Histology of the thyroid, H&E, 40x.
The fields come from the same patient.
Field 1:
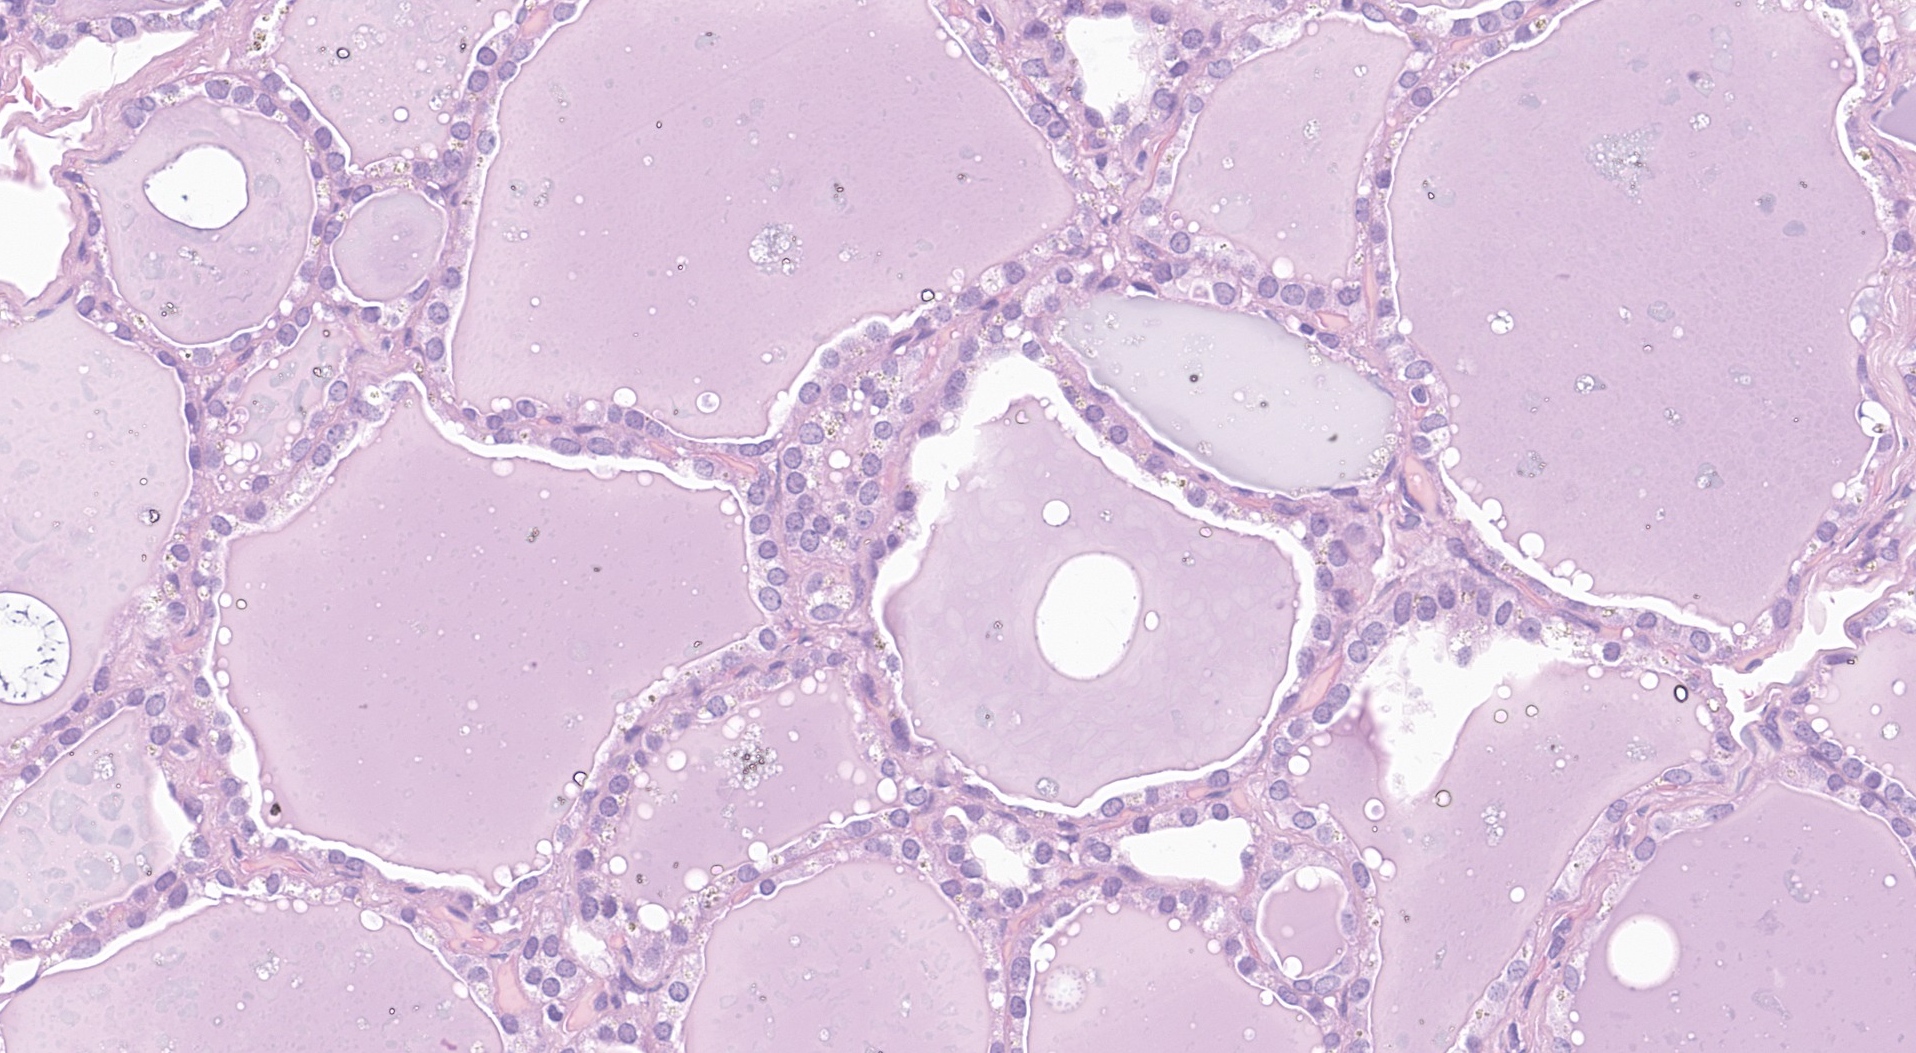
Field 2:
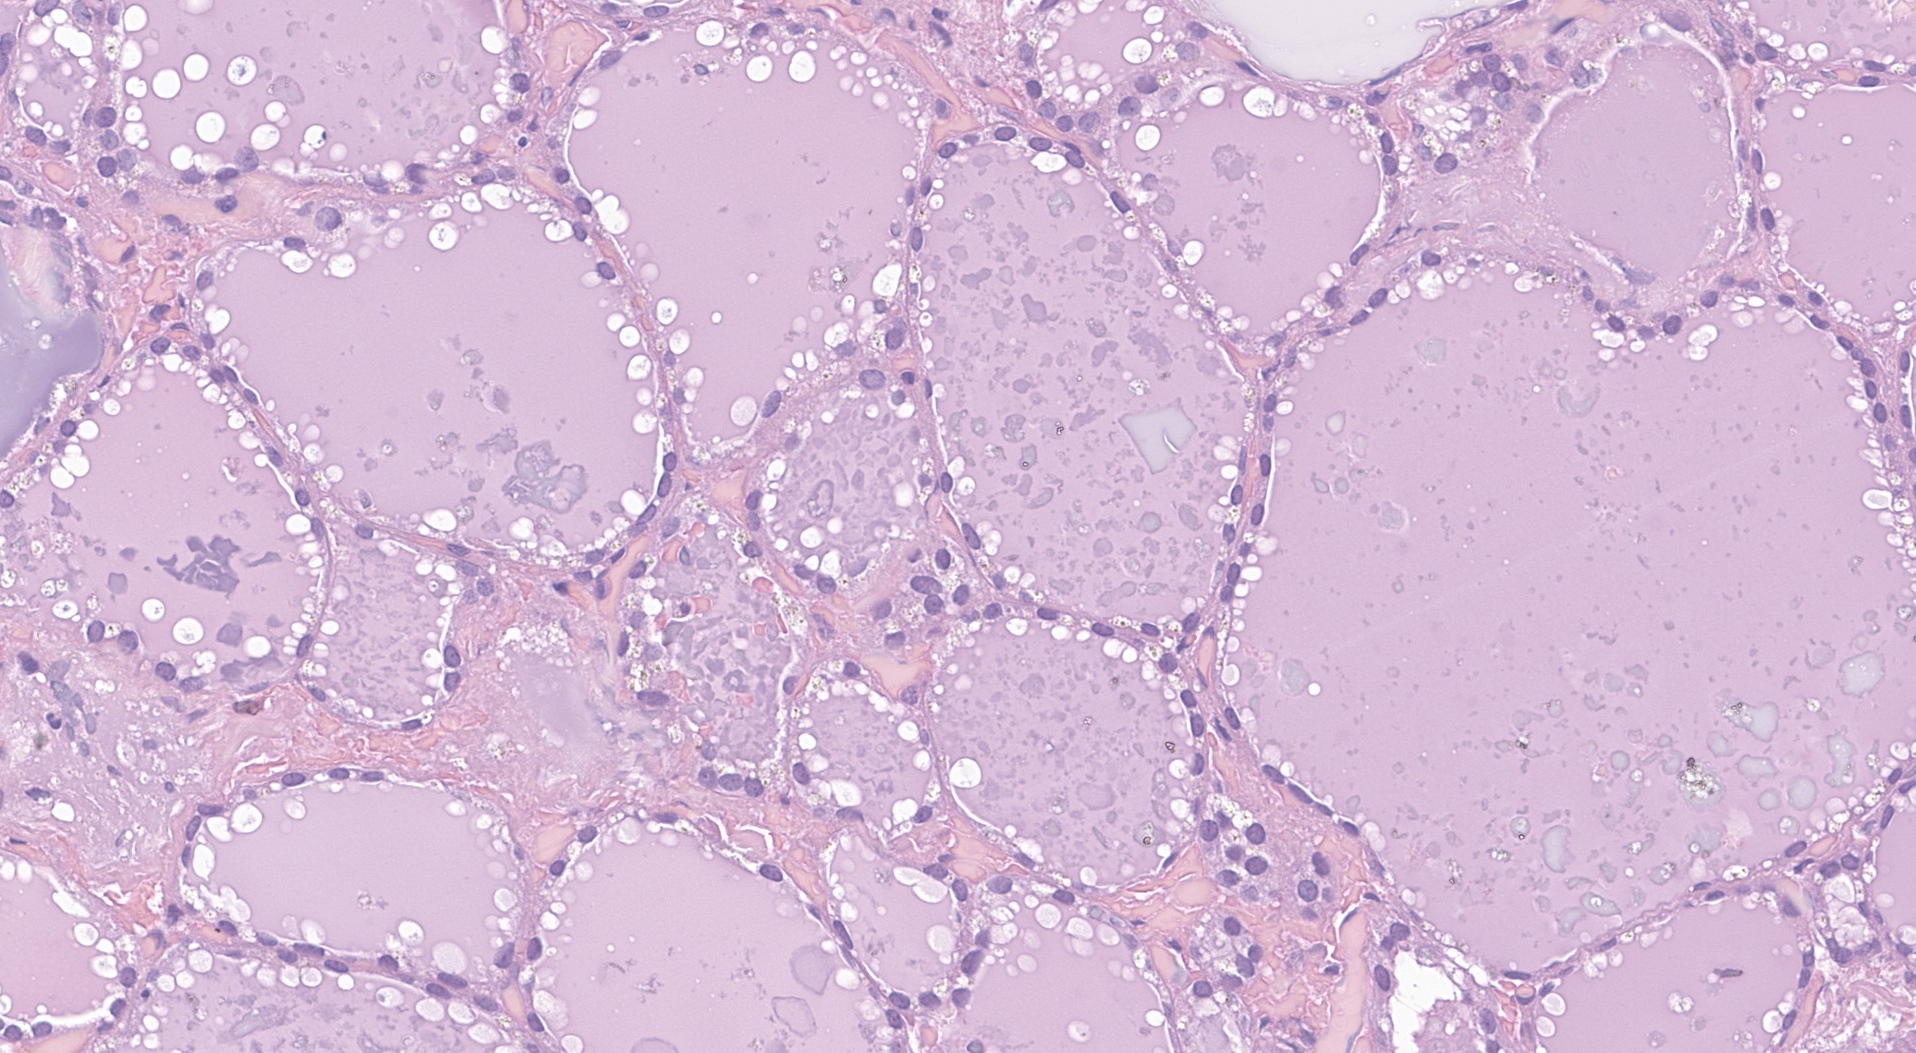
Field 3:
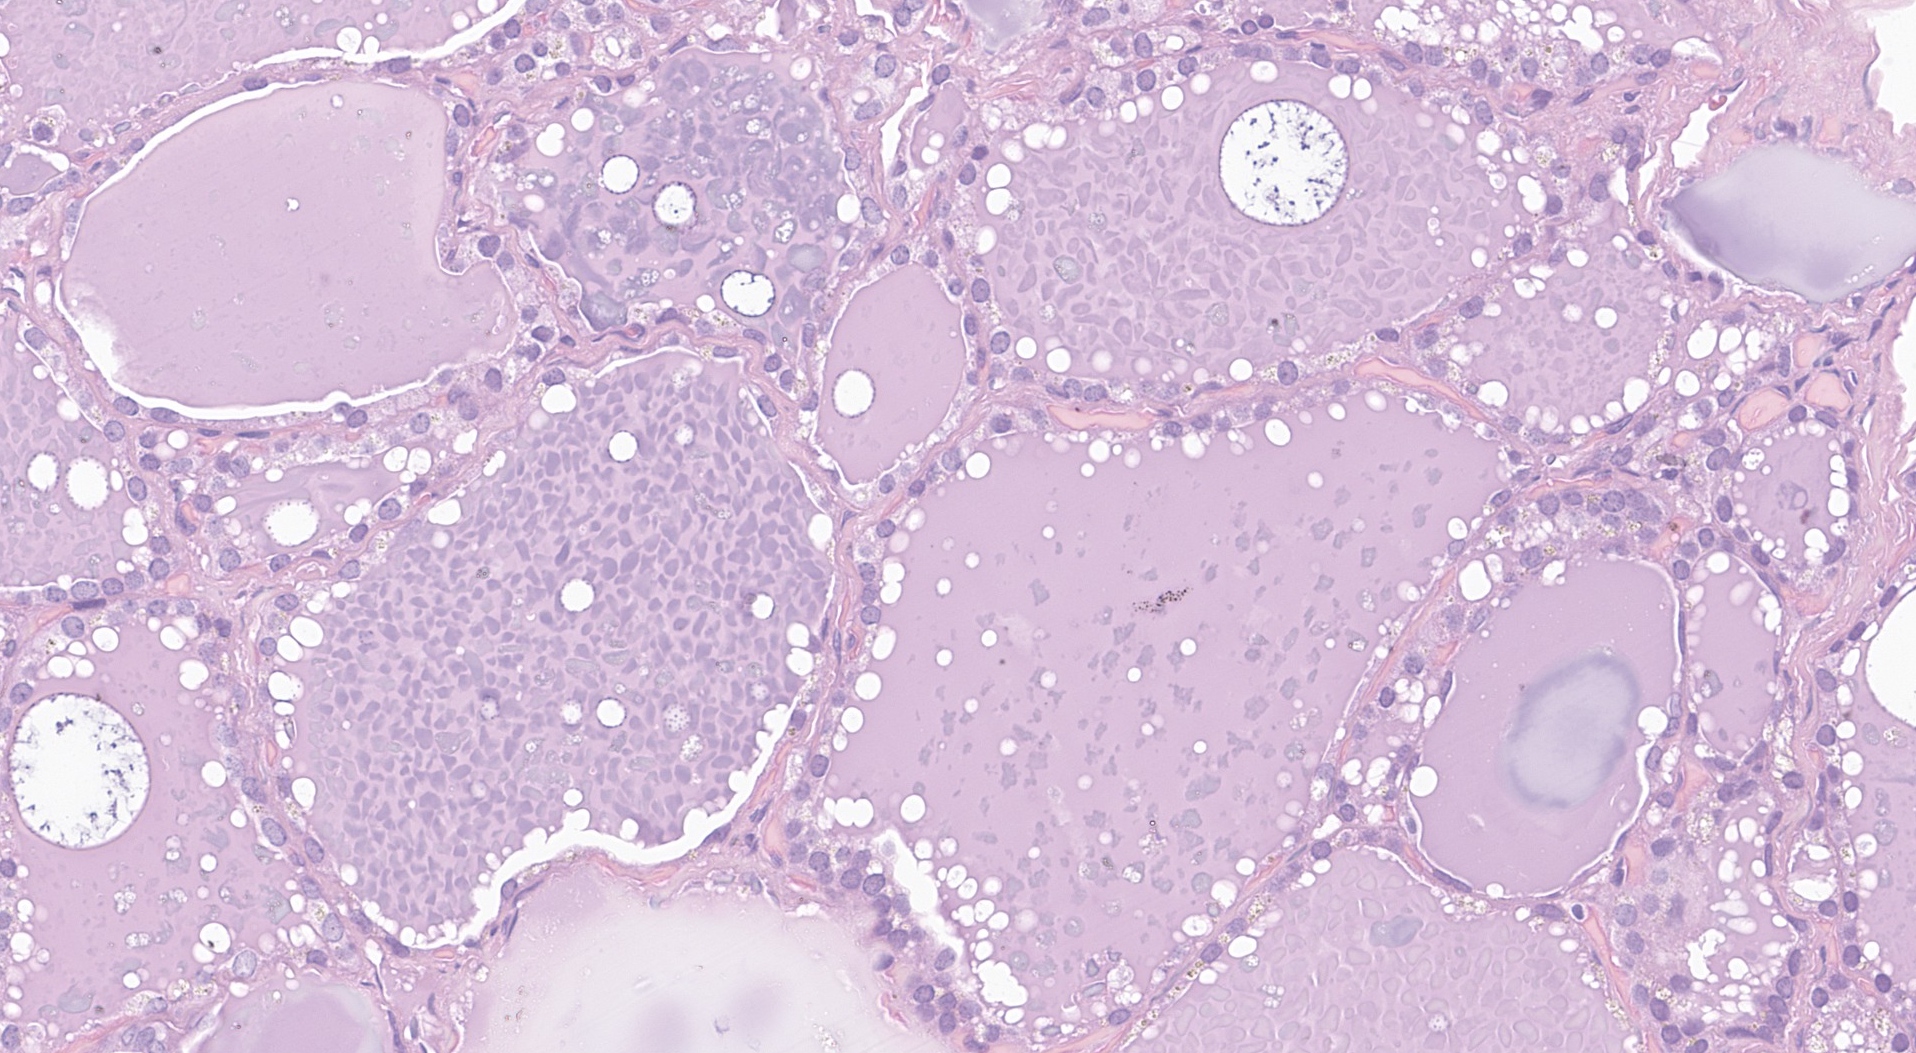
Field 1: no sign of papillary carcinoma.
Field 2: no sign of papillary carcinoma.
Field 3: no sign of papillary carcinoma.